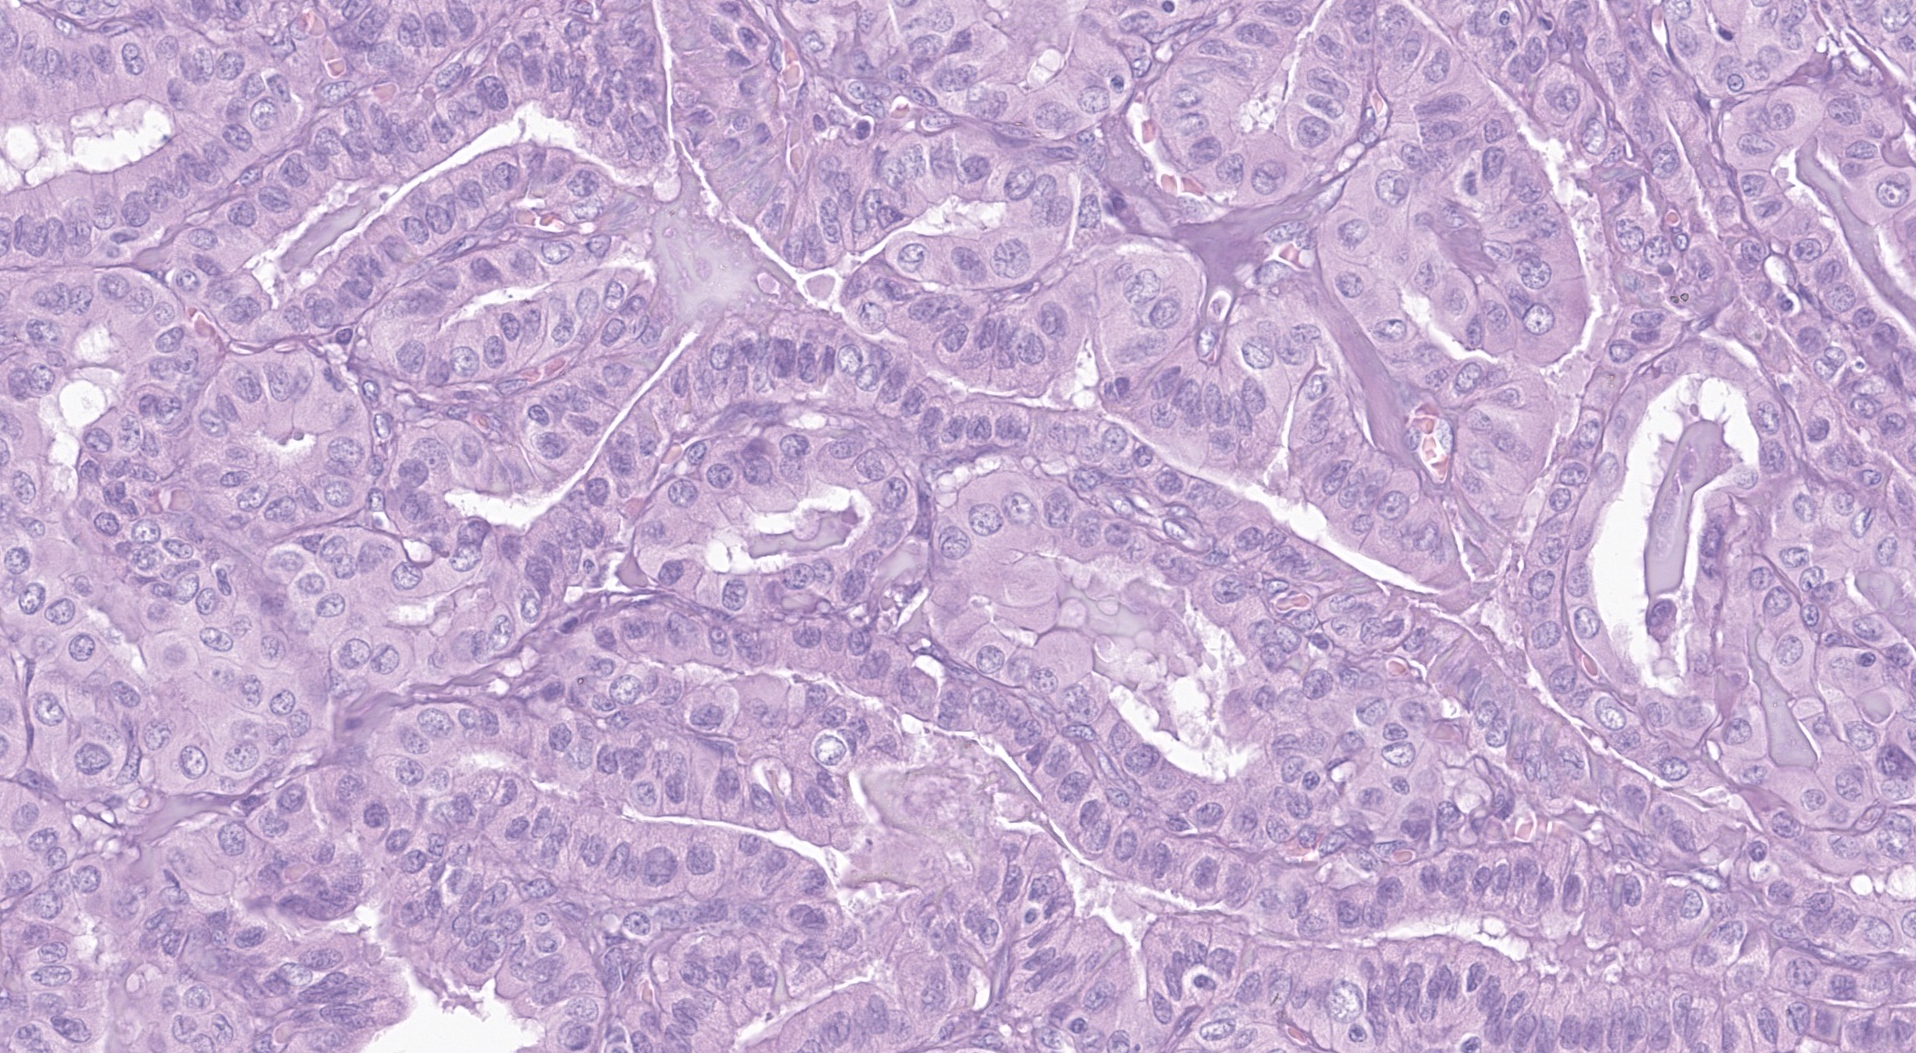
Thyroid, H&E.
The appearance is that of papillary thyroid carcinoma.